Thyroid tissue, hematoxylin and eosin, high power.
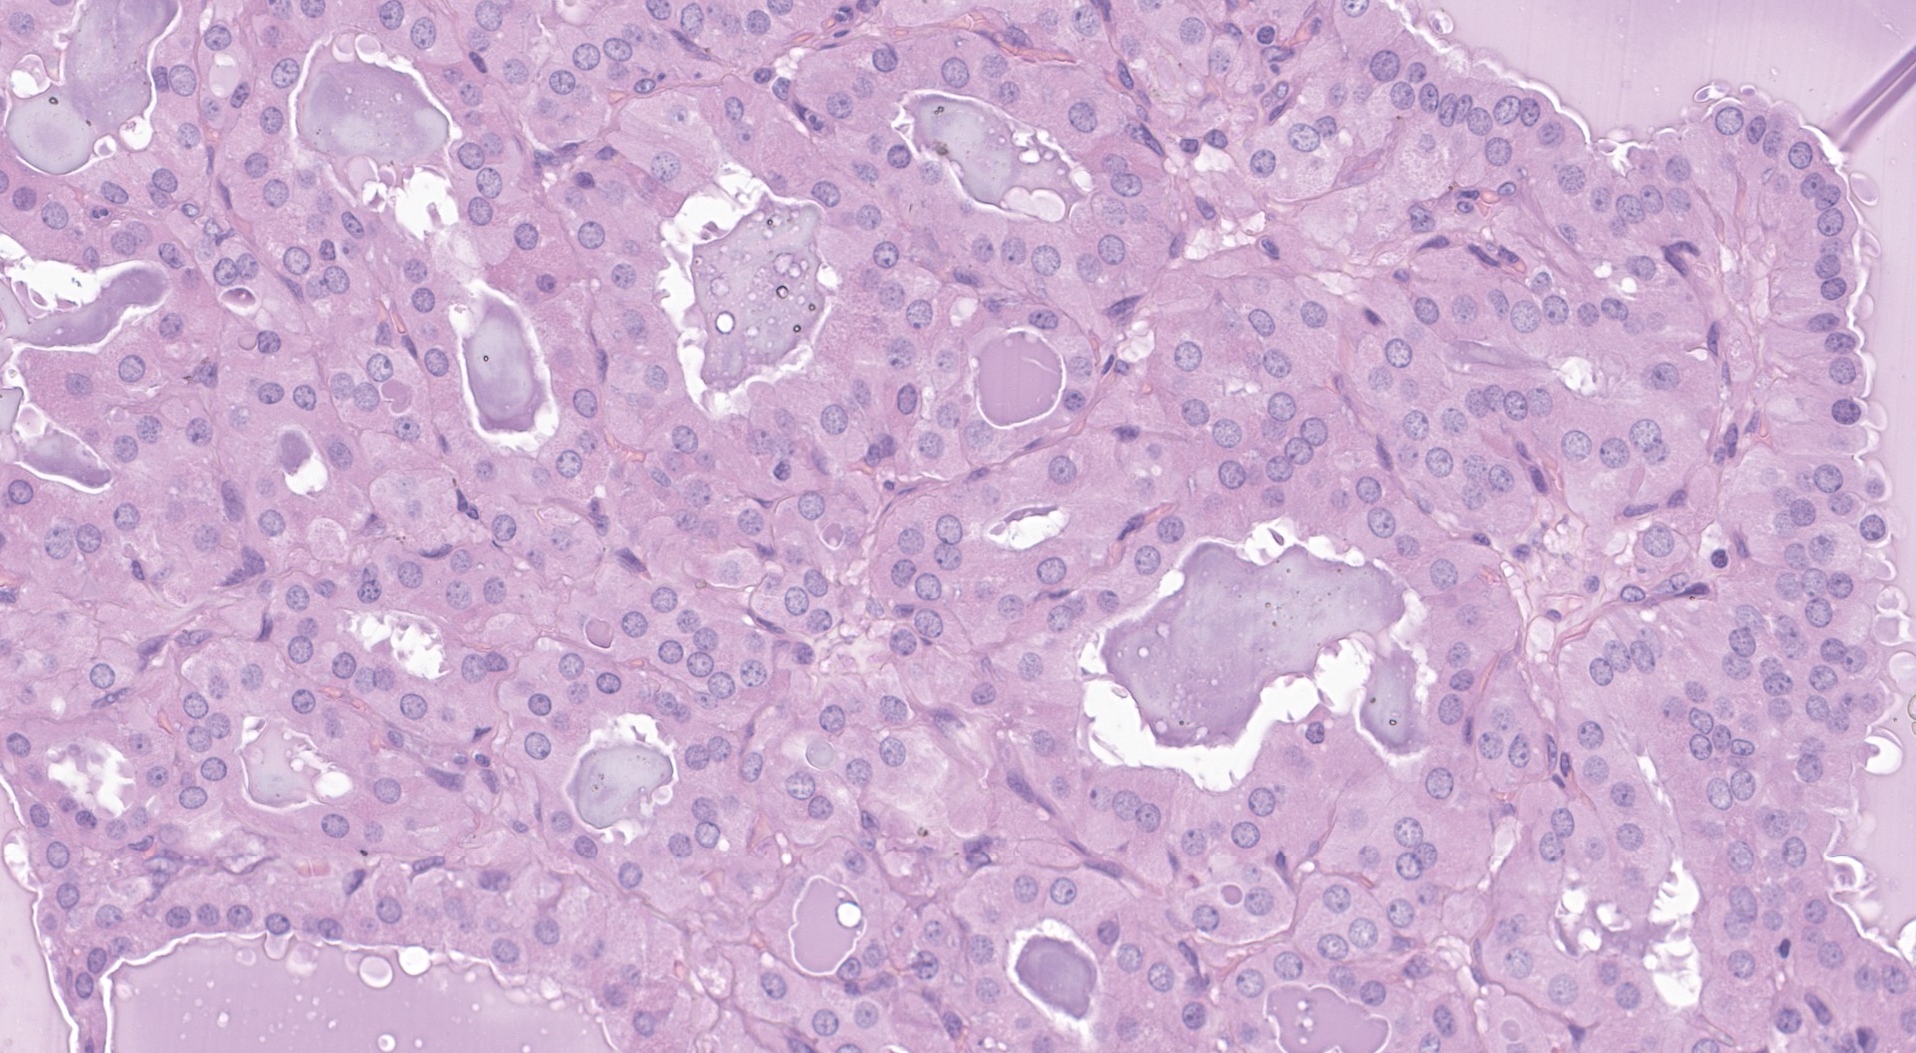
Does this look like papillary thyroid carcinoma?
No. Features of papillary thyroid carcinoma are not seen.